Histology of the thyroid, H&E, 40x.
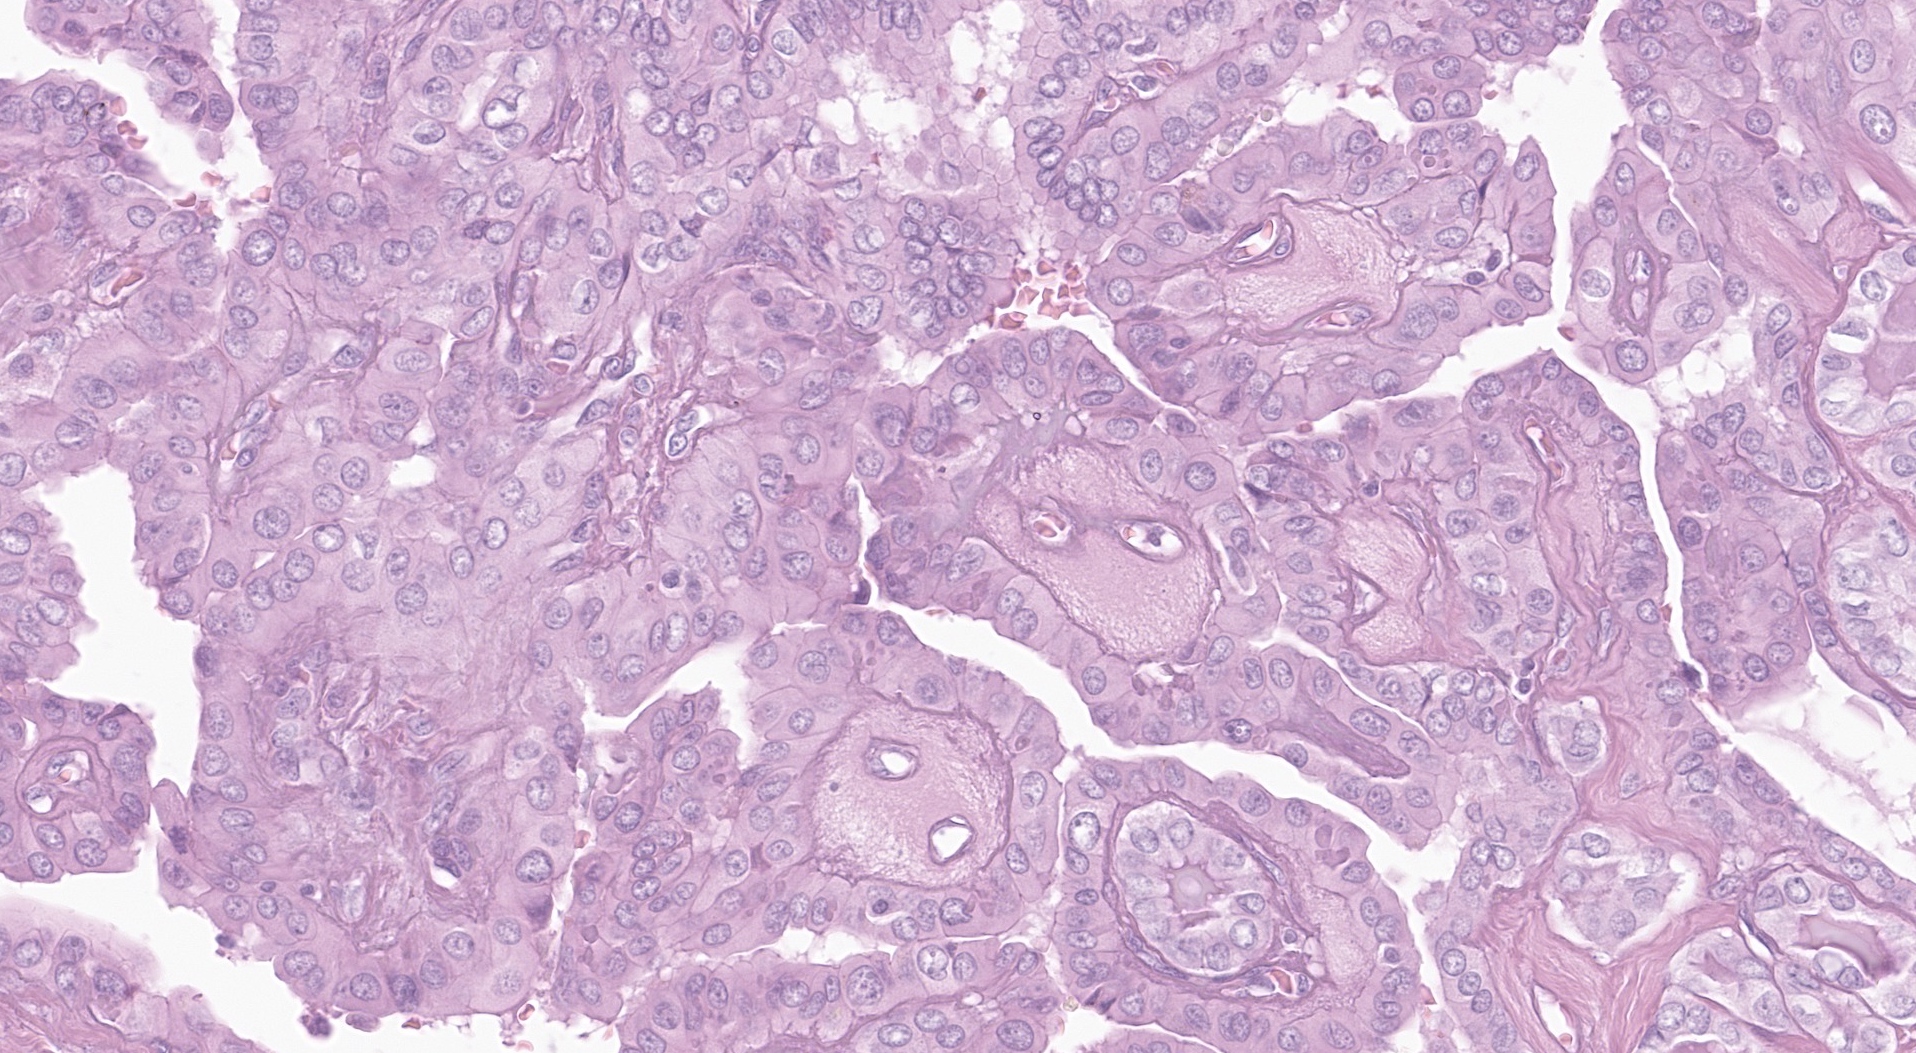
The appearance is that of papillary thyroid carcinoma.